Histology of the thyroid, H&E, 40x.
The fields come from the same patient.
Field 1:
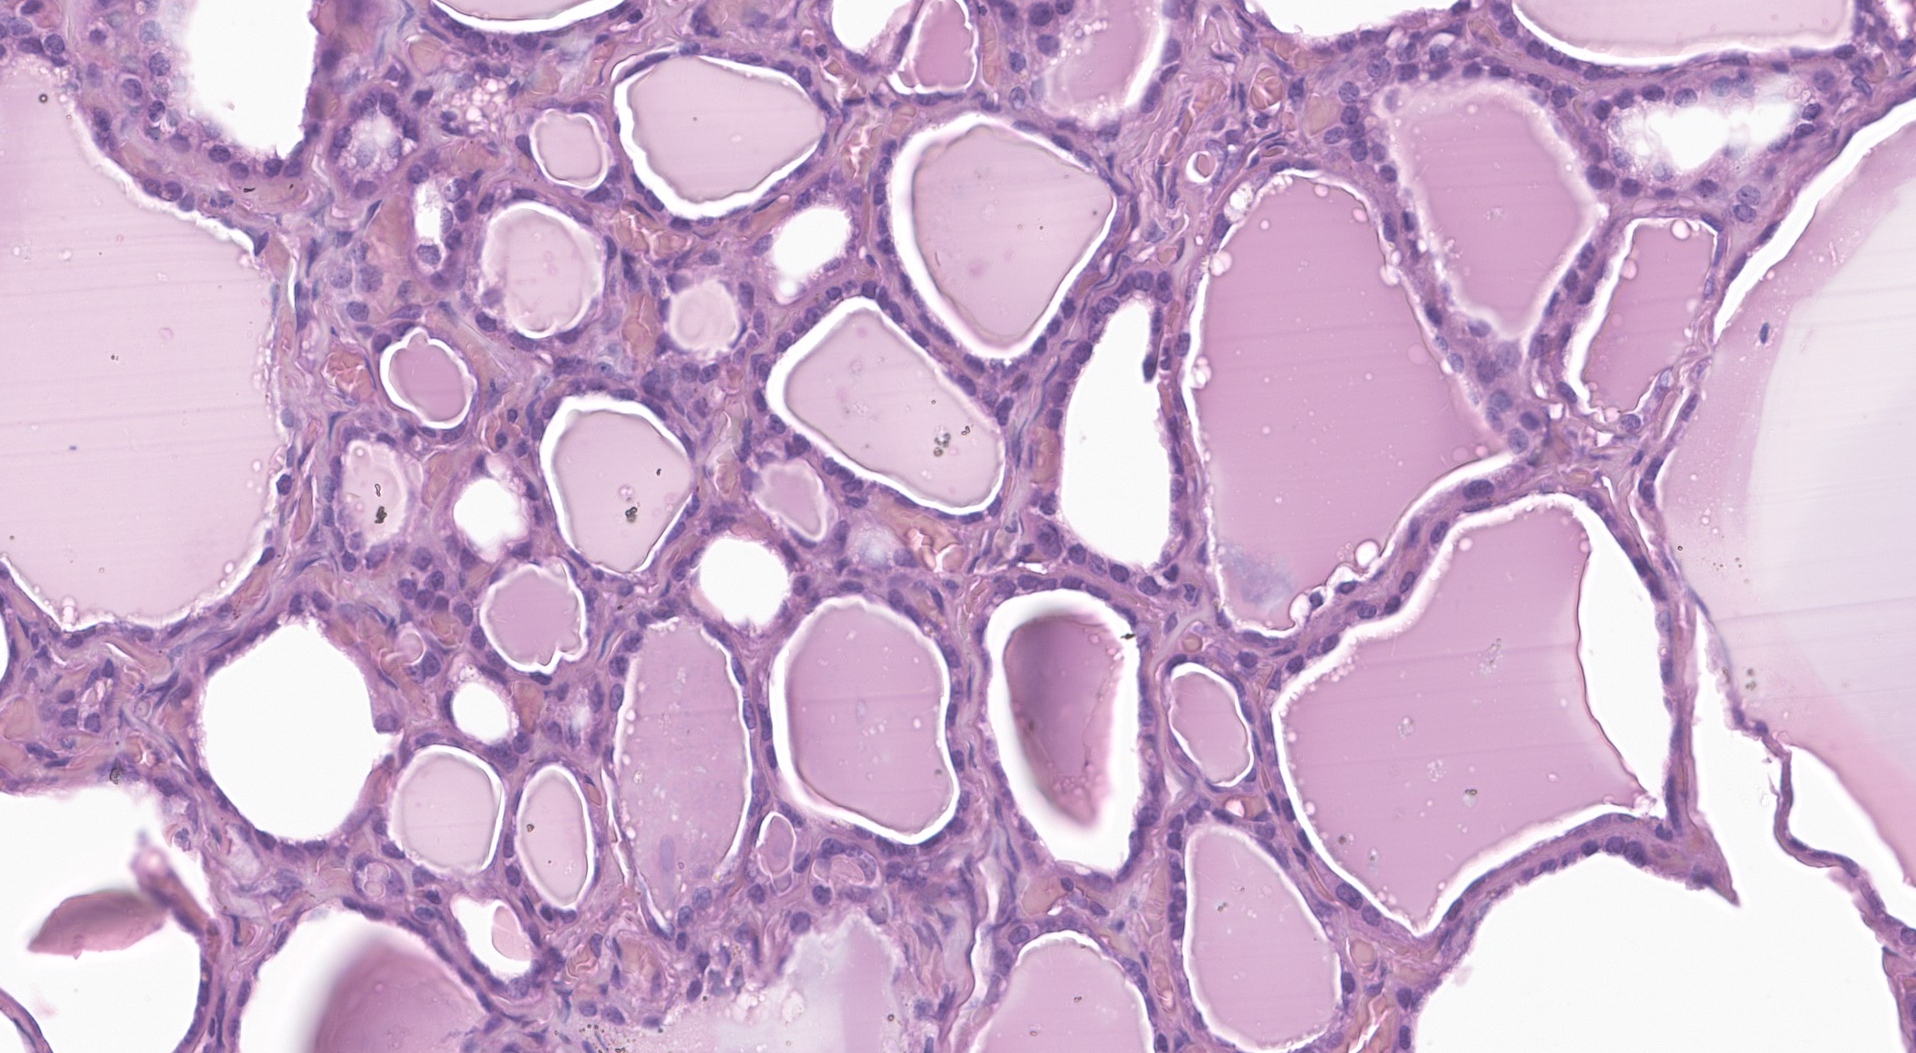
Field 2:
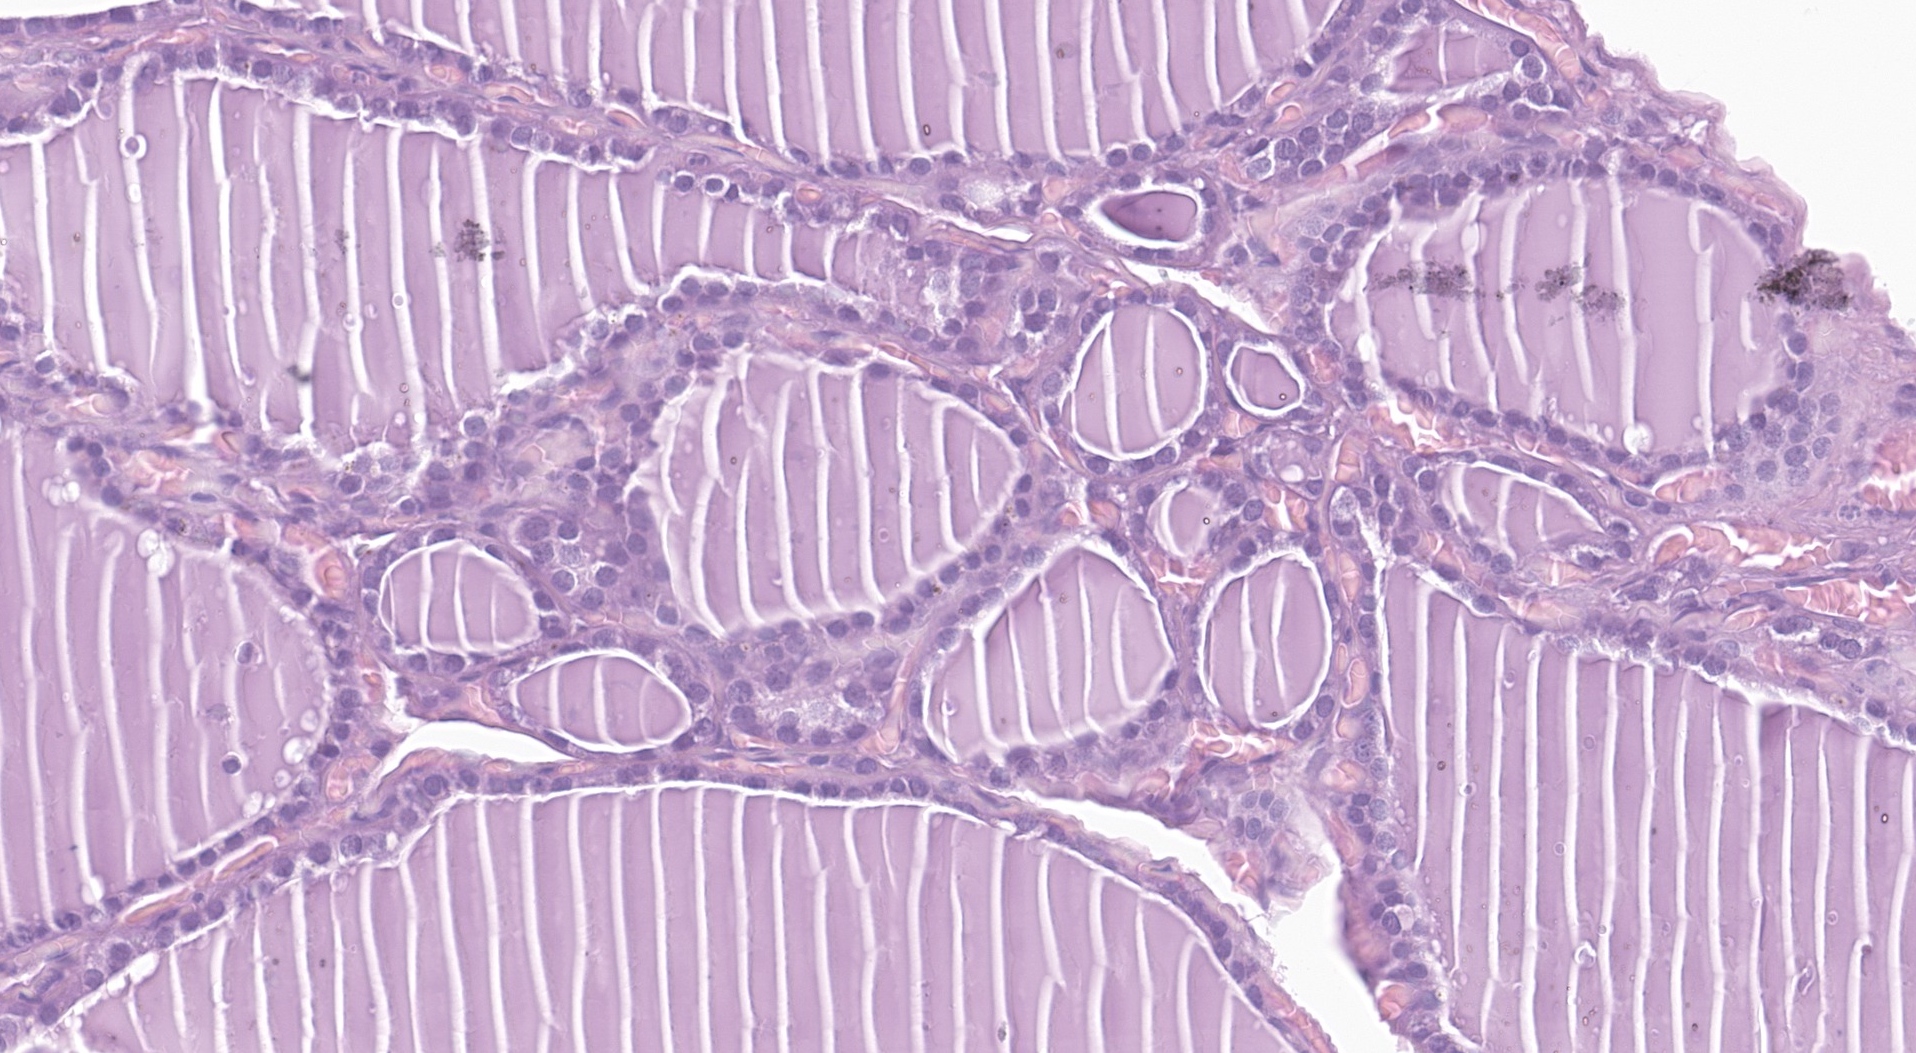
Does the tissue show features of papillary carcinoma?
No. This thyroid tissue does not look like papillary carcinoma.